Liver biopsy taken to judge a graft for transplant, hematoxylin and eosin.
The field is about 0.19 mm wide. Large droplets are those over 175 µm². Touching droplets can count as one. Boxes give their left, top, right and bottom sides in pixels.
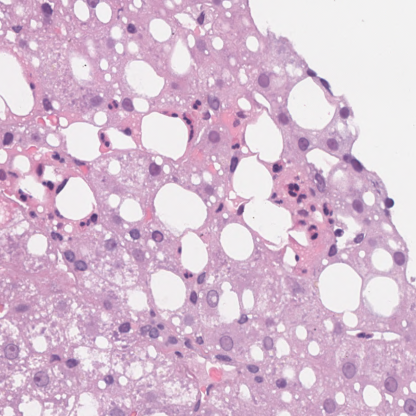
Fat droplets take up about 19% of the tissue in this field, mostly large droplets by area: about 15 large fat droplets (about 14% of the tissue) and about 65 small fat droplets.
The 12 largest droplets:
left=0, top=49, right=31, bottom=118
left=49, top=124, right=98, bottom=163
left=56, top=177, right=92, bottom=219
left=127, top=61, right=164, bottom=98
left=142, top=112, right=186, bottom=164
left=150, top=271, right=185, bottom=309
left=156, top=183, right=206, bottom=235
left=221, top=223, right=253, bottom=258
left=235, top=111, right=292, bottom=246
left=288, top=77, right=333, bottom=130
left=317, top=259, right=359, bottom=328
left=362, top=278, right=398, bottom=315